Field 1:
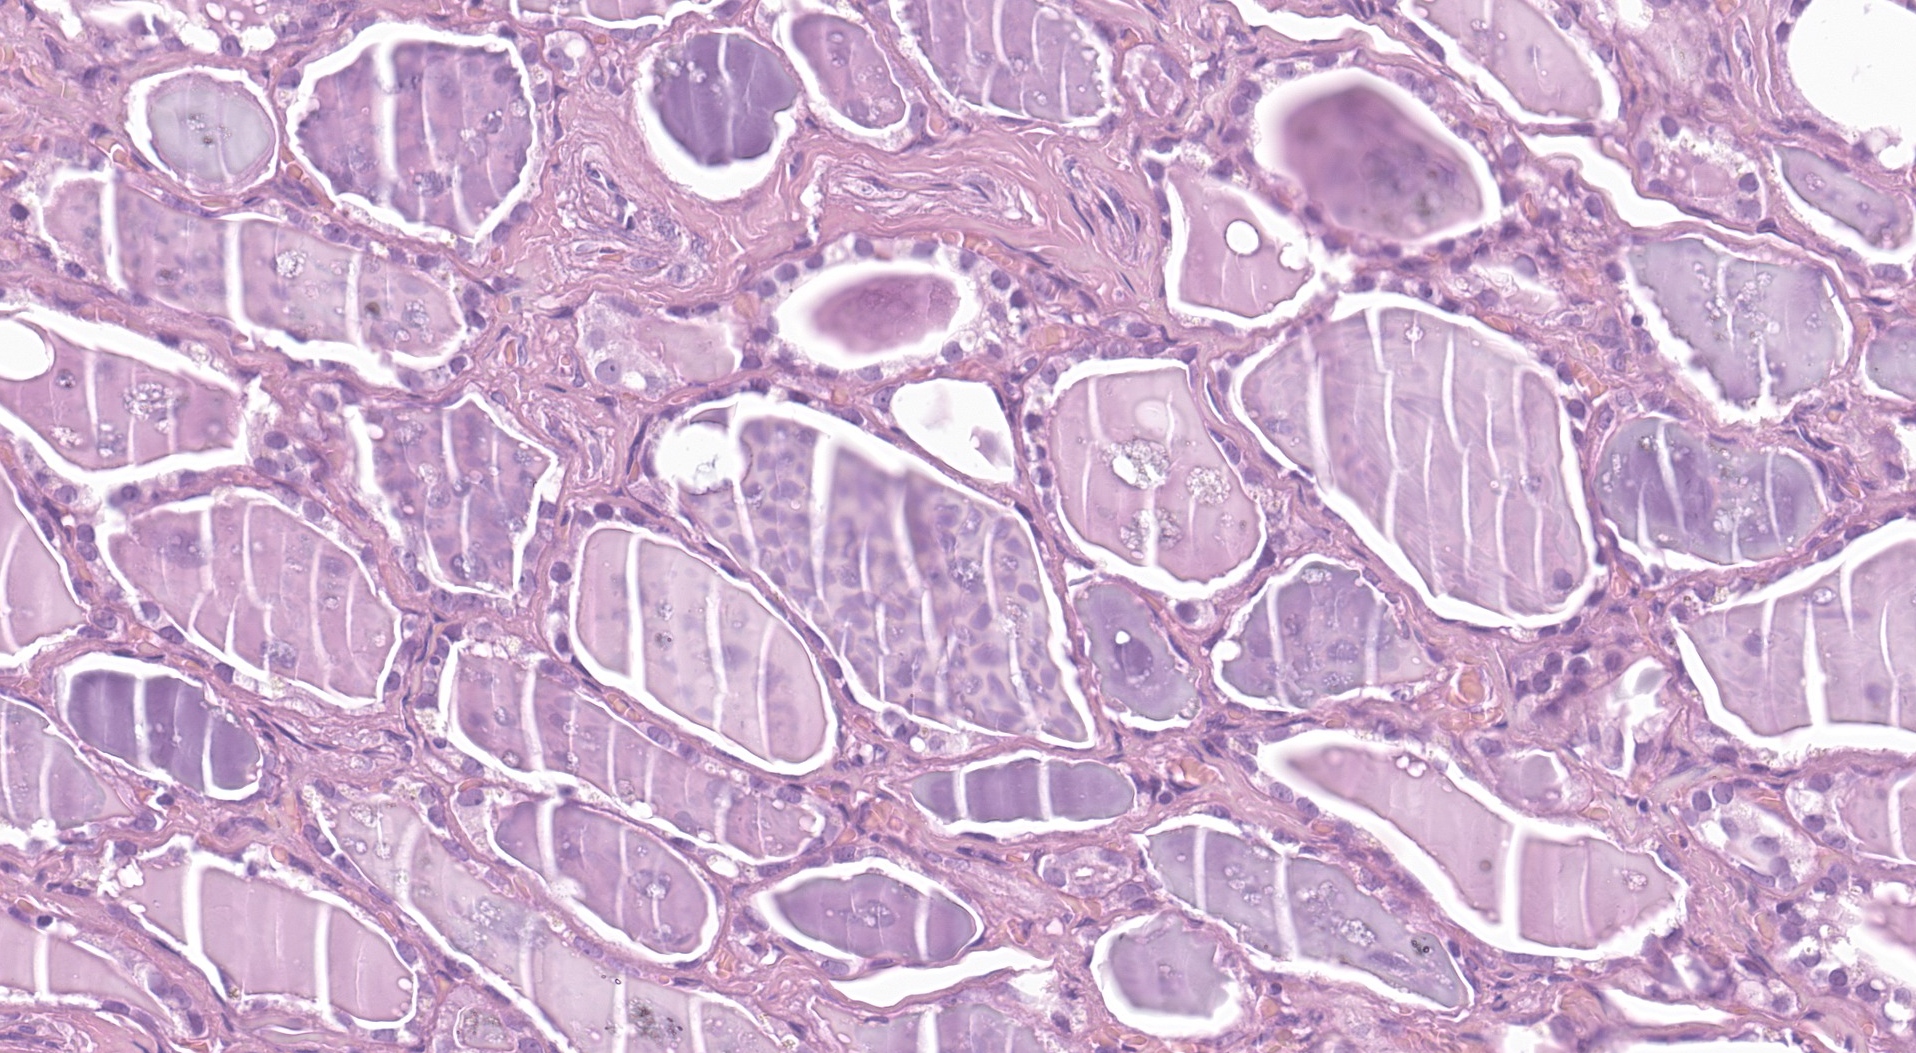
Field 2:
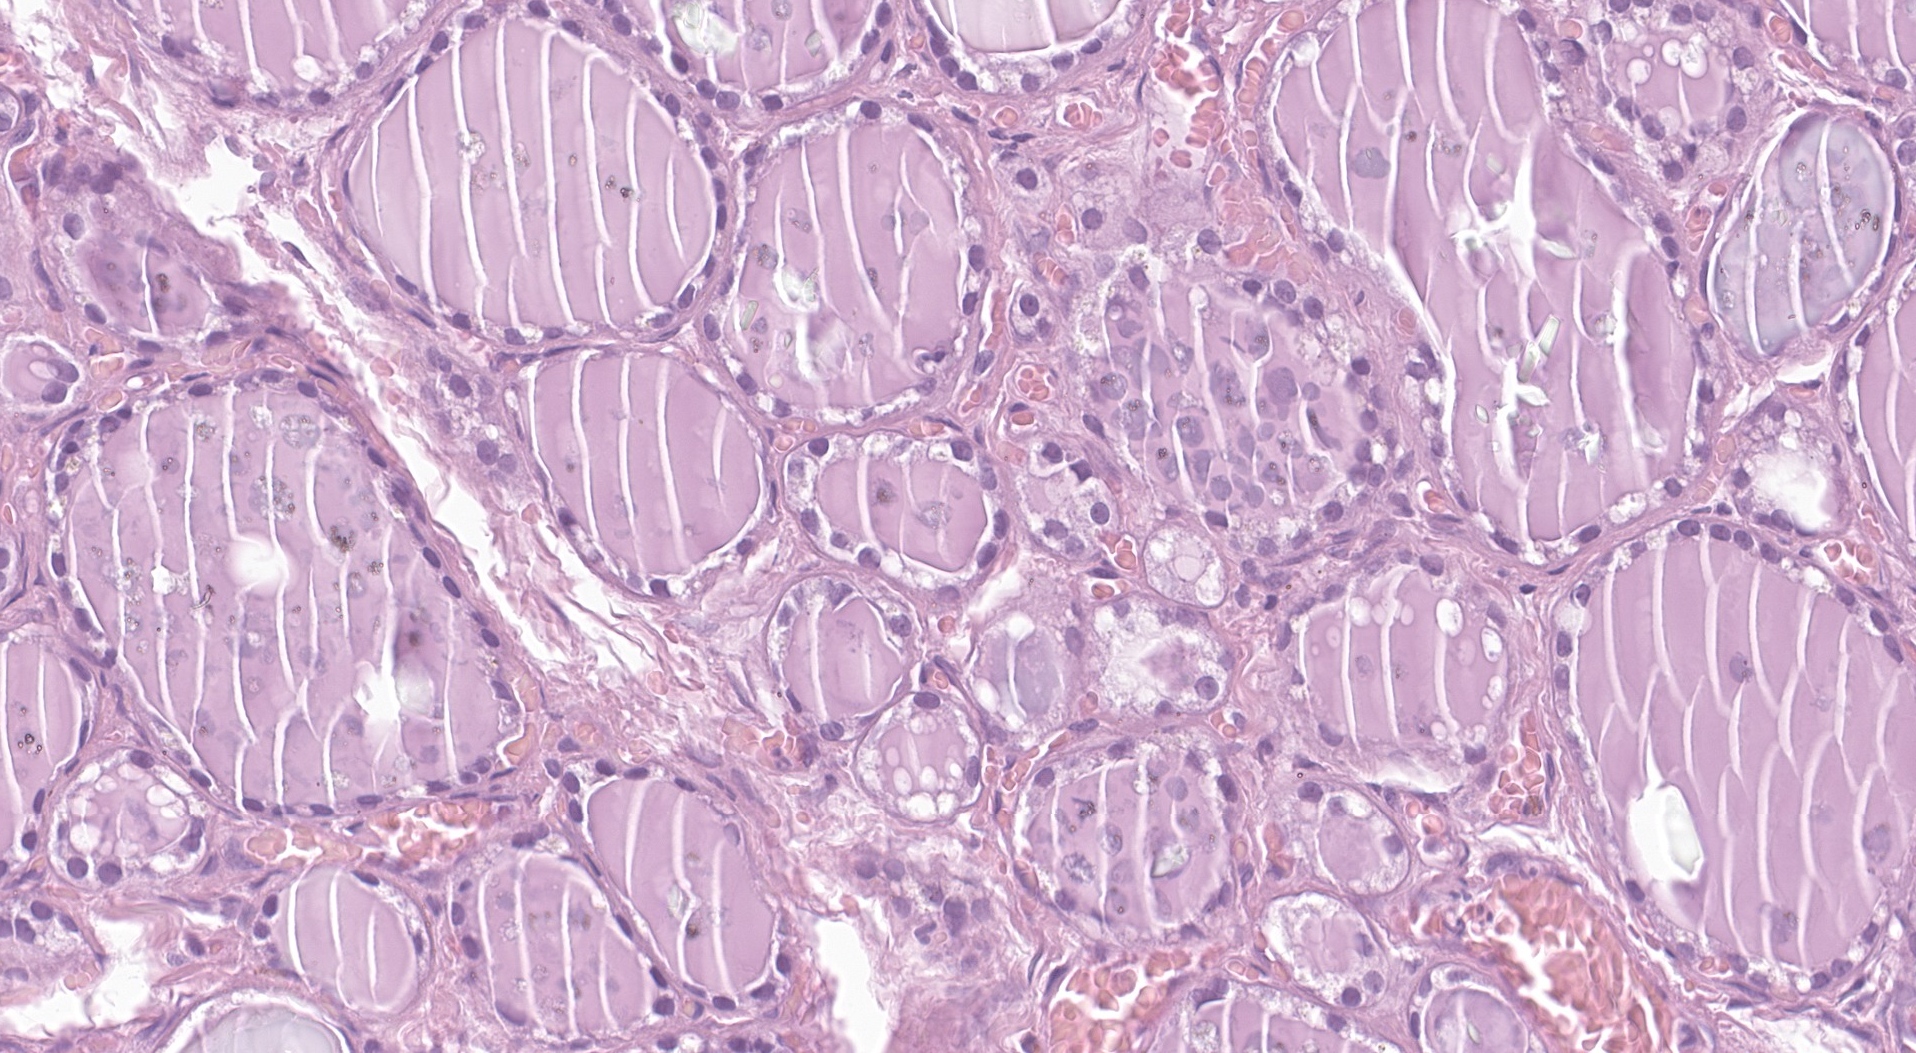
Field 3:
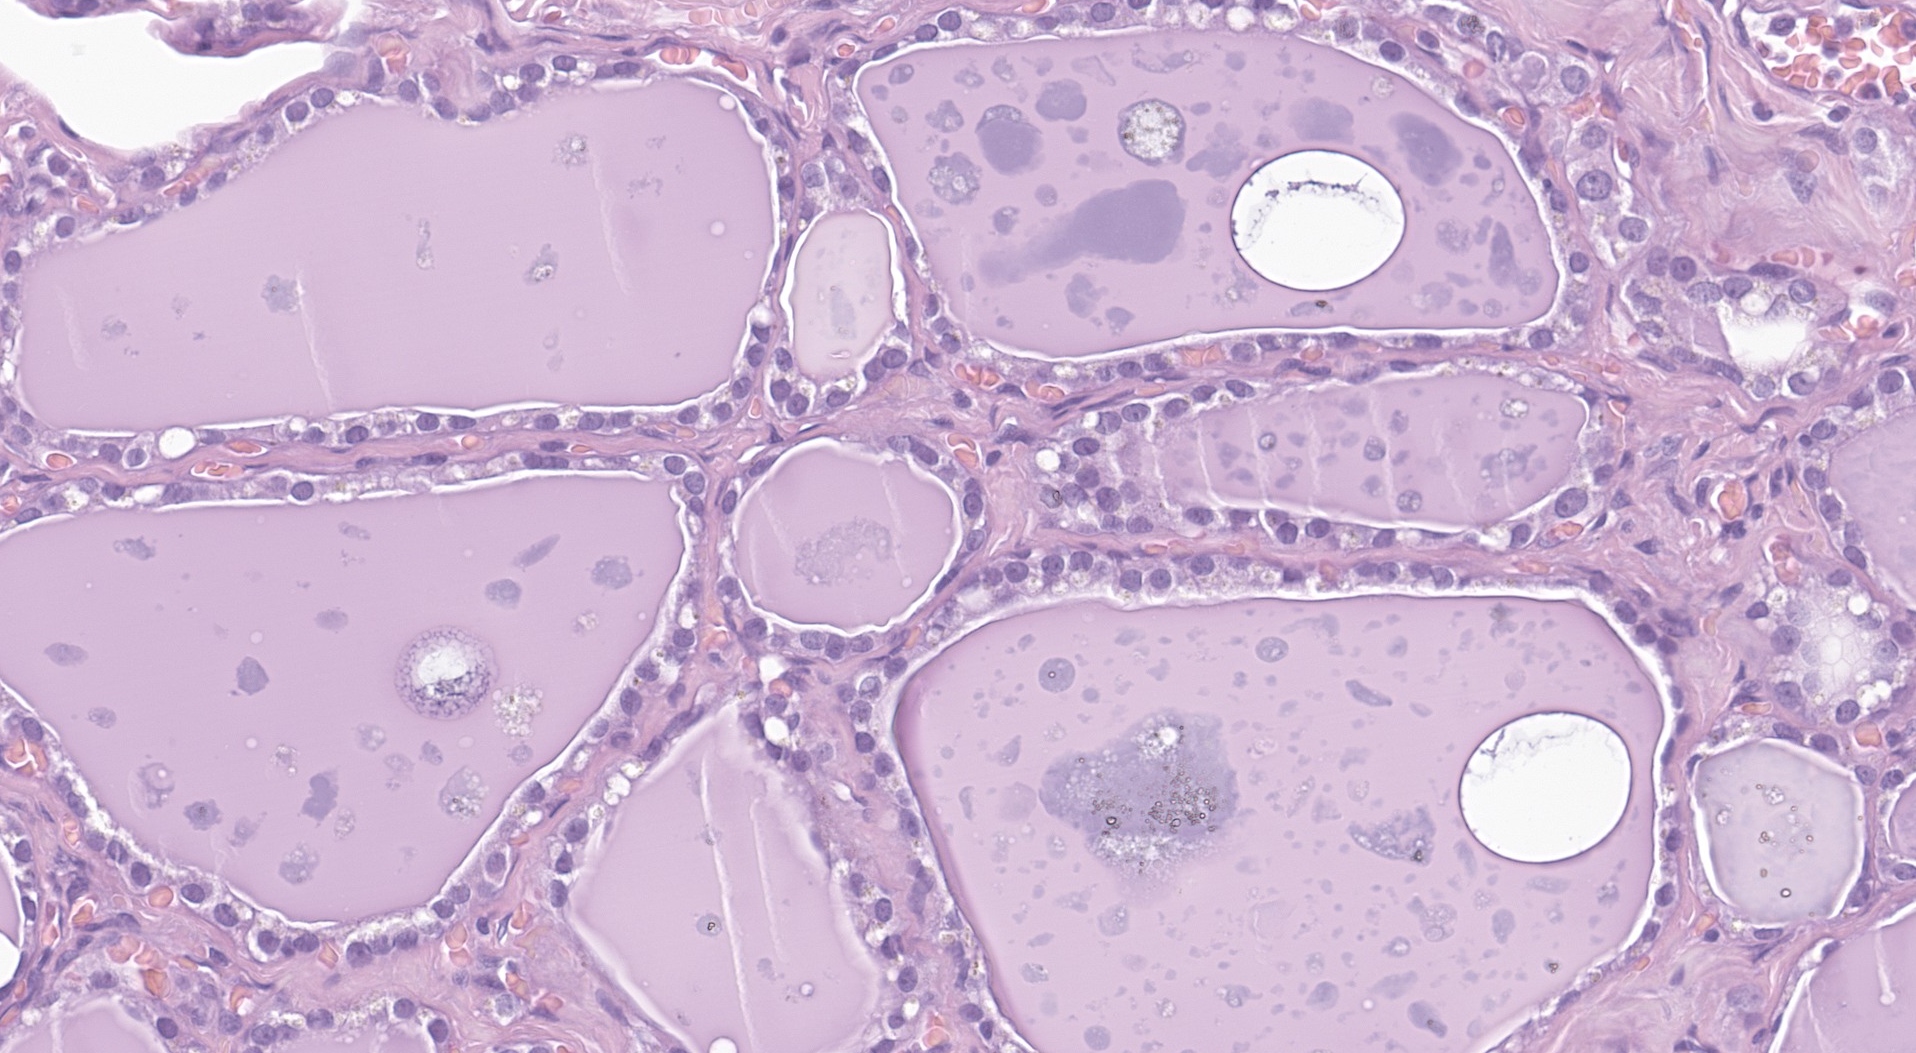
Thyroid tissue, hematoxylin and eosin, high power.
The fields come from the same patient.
Field 1: thyroid tissue without features of papillary carcinoma.
Field 2: thyroid tissue without features of papillary carcinoma.
Field 3: thyroid tissue without features of papillary carcinoma.